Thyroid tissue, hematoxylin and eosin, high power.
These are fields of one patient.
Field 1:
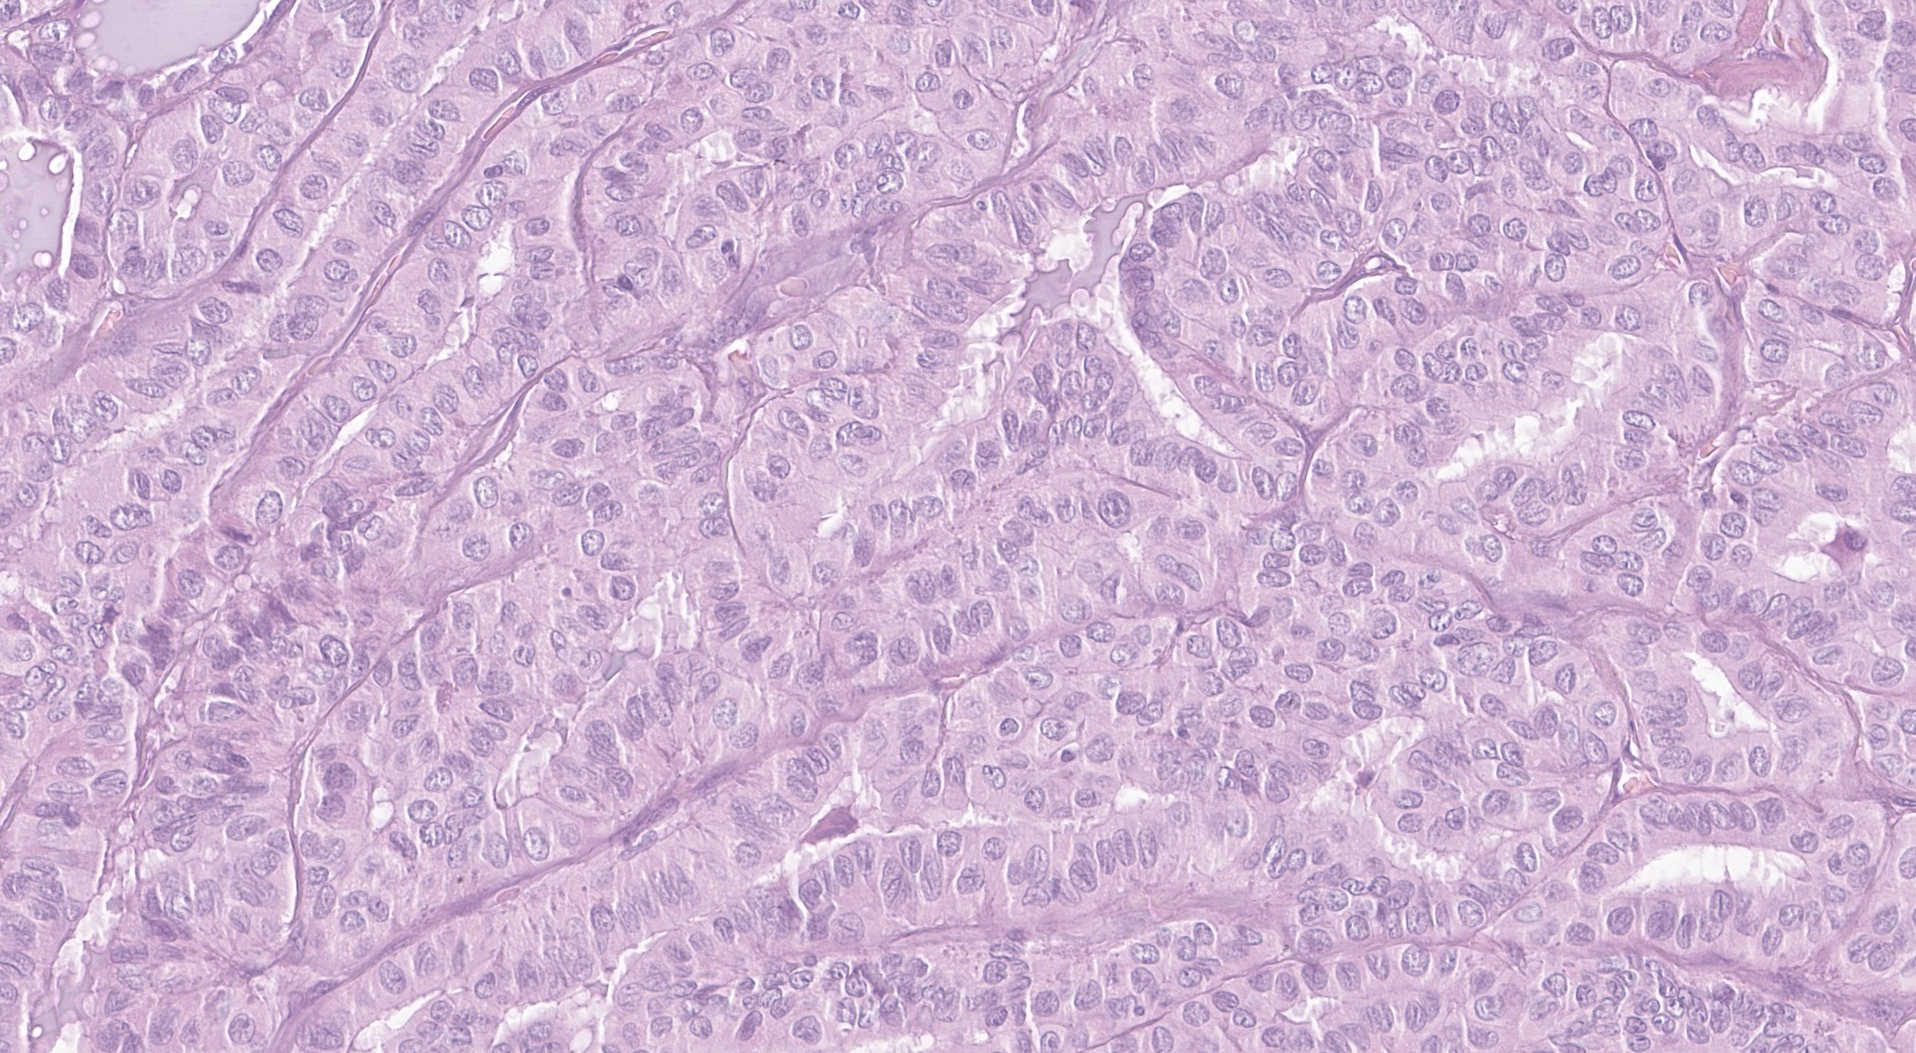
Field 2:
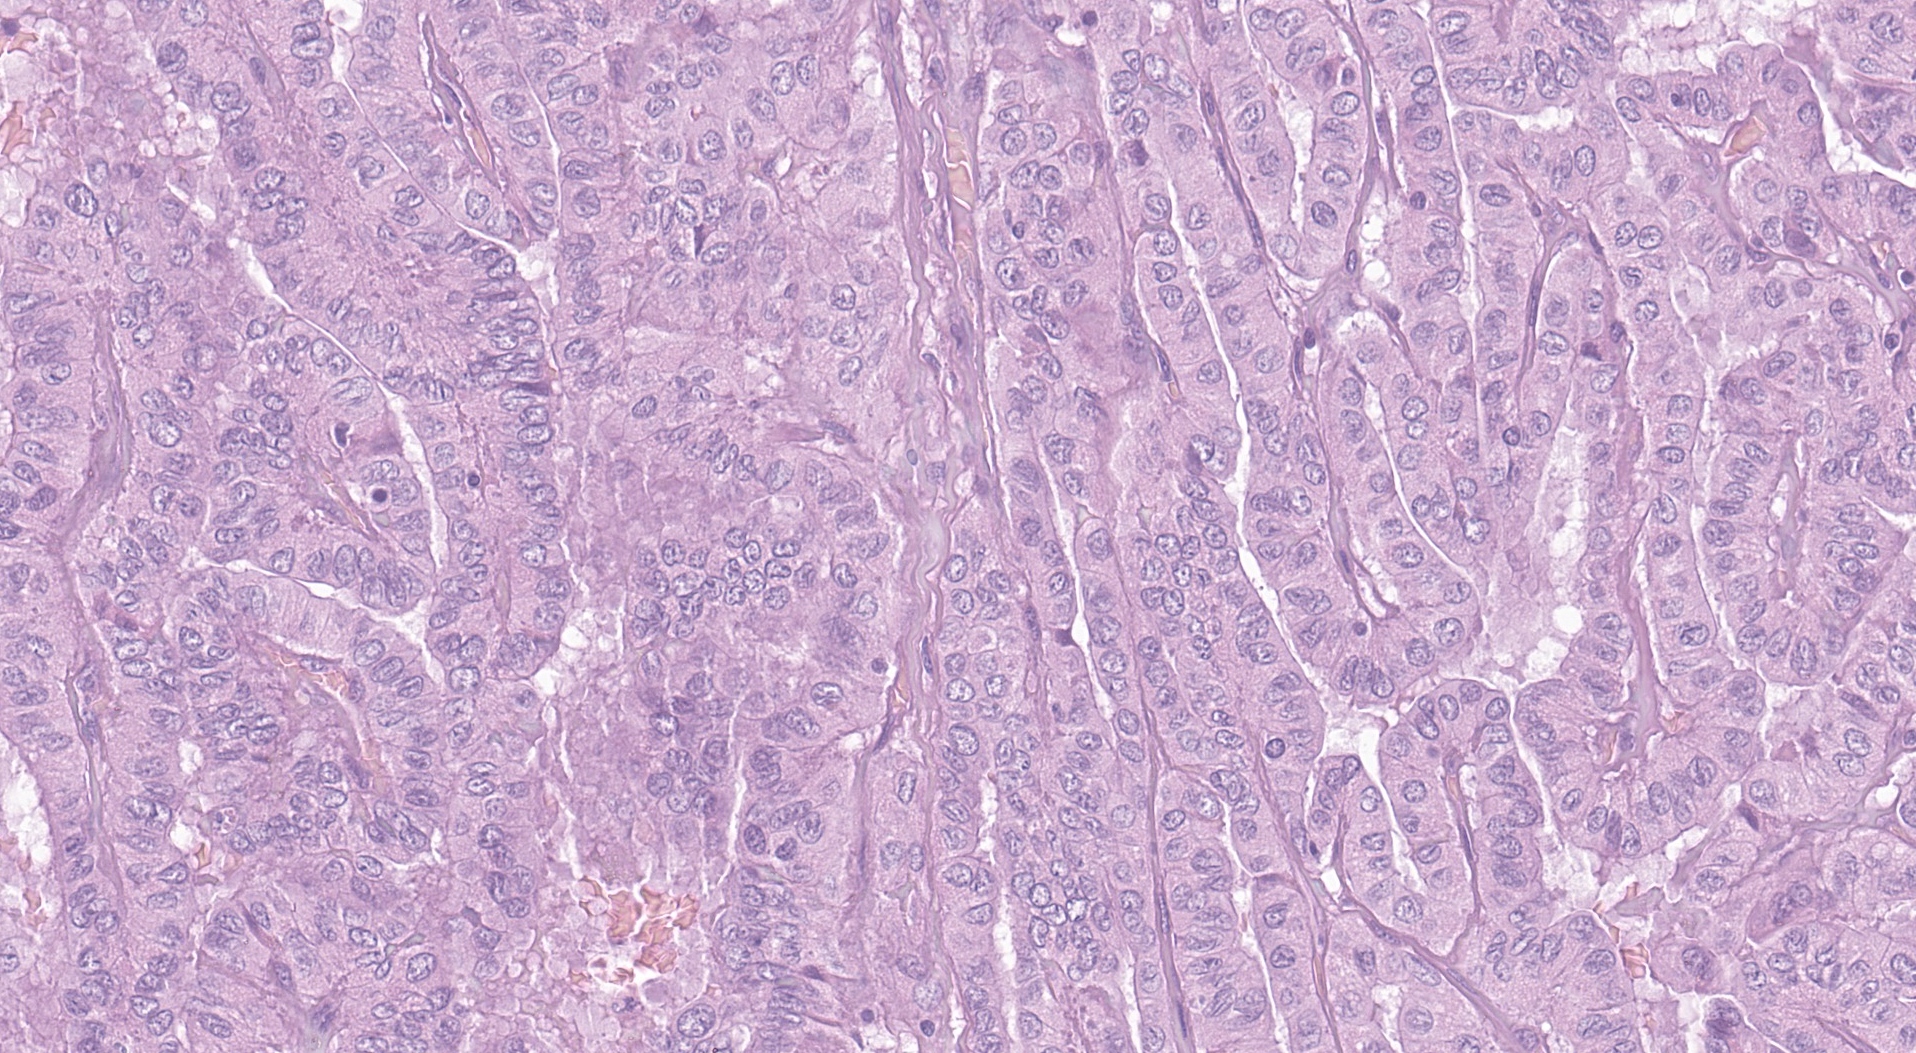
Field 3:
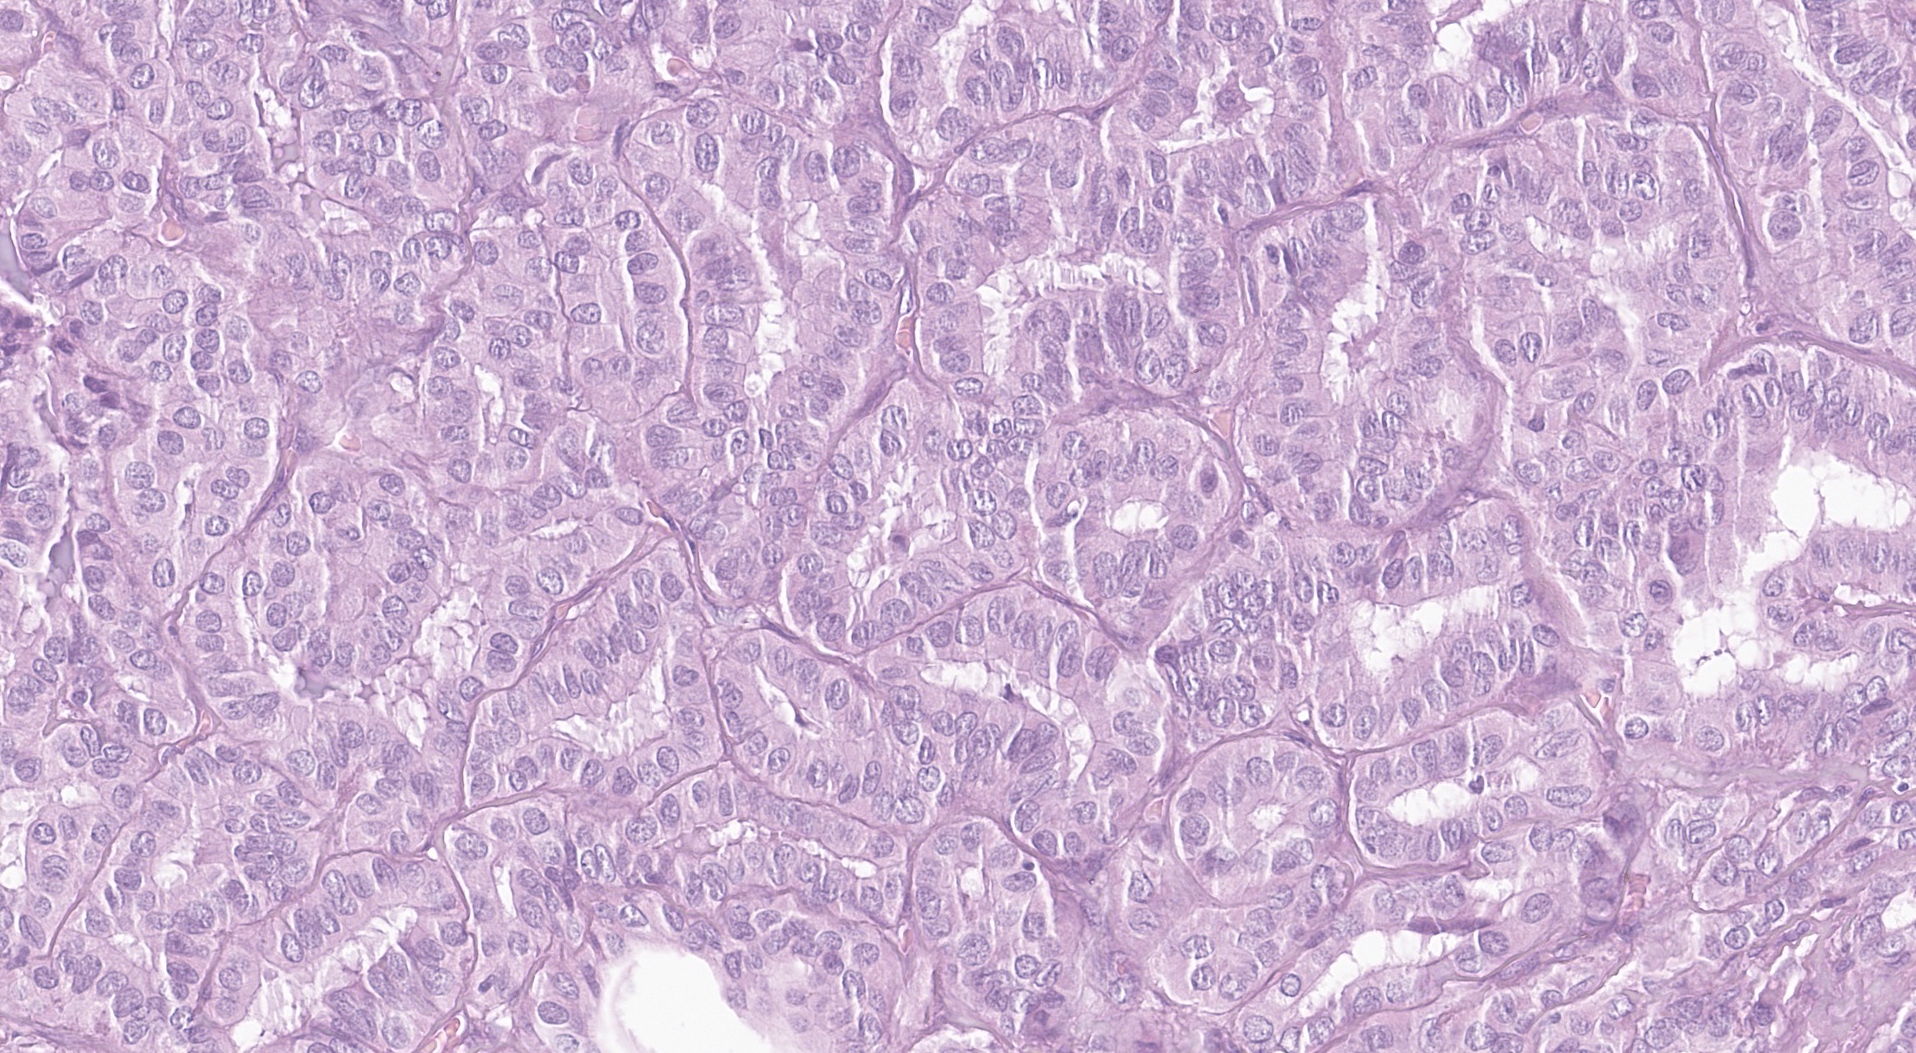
Microscopy: features of papillary thyroid carcinoma.